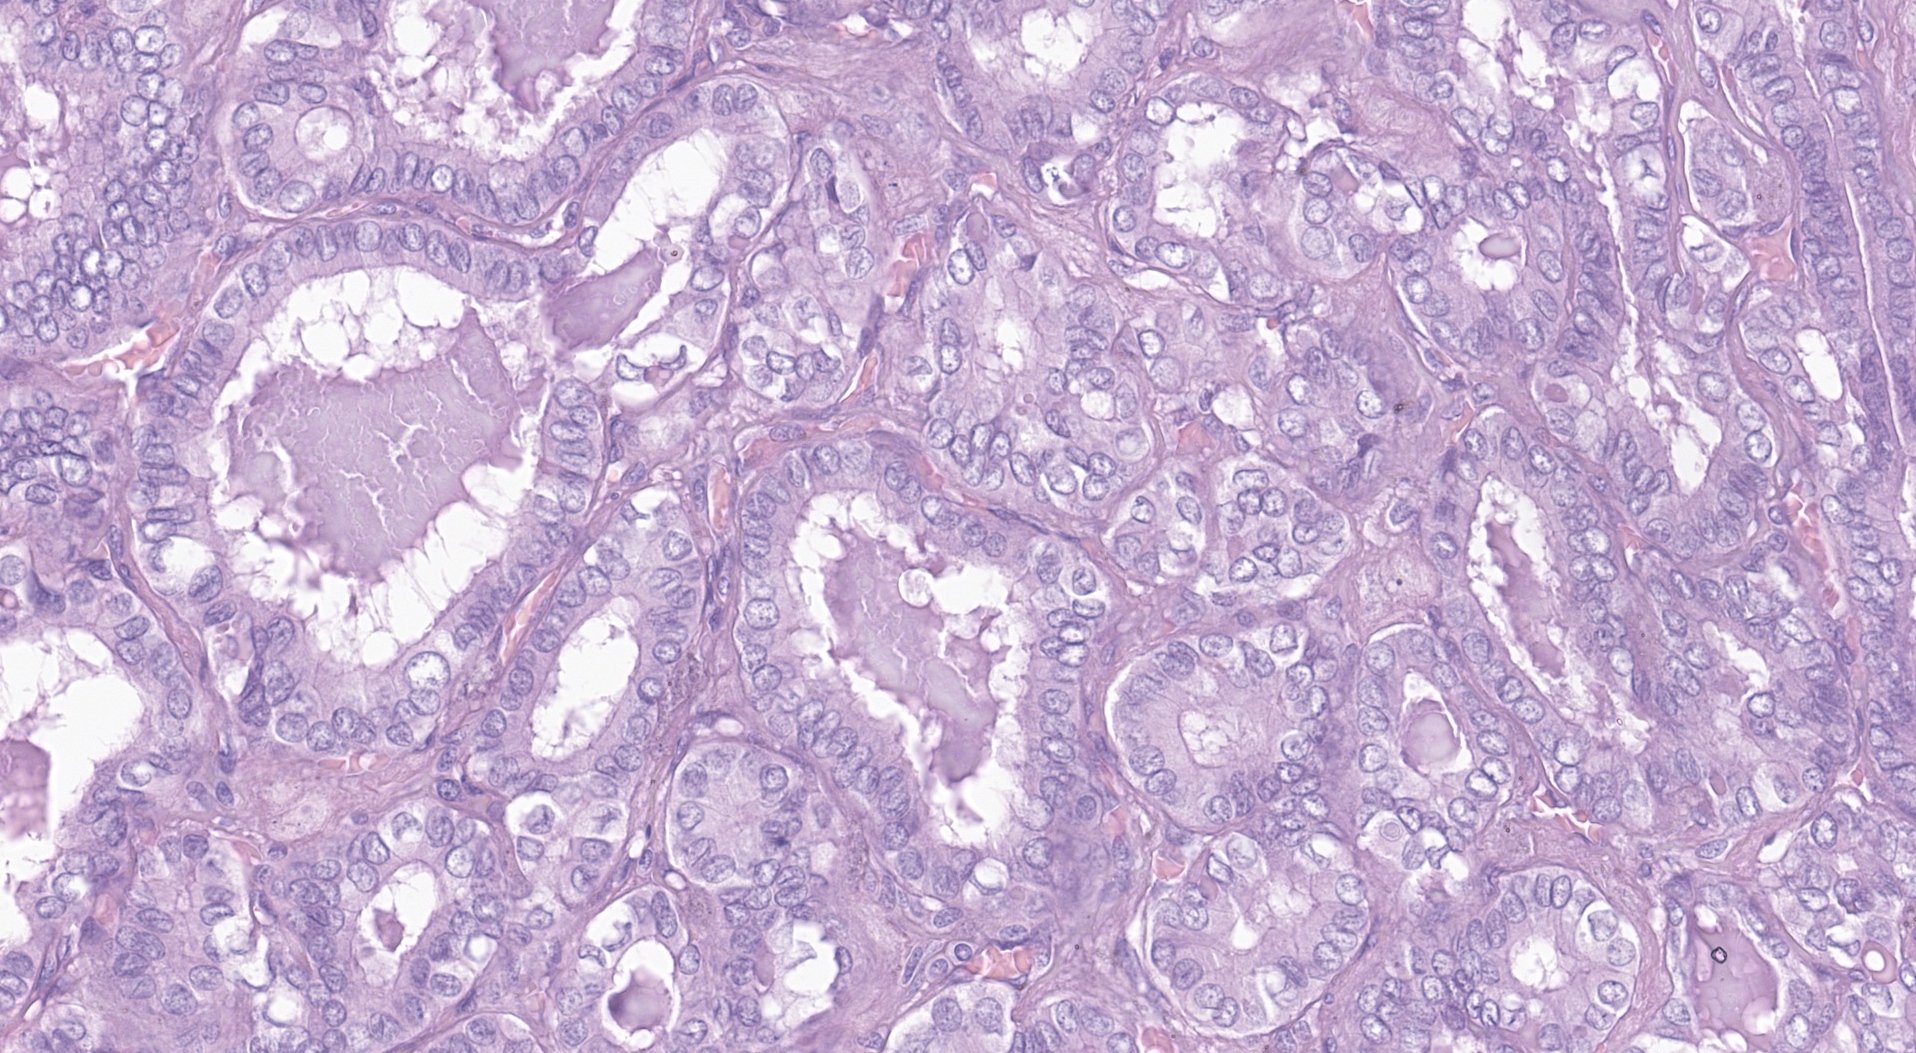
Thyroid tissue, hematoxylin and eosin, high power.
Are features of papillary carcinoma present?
Yes. The tissue shows features of papillary thyroid carcinoma.